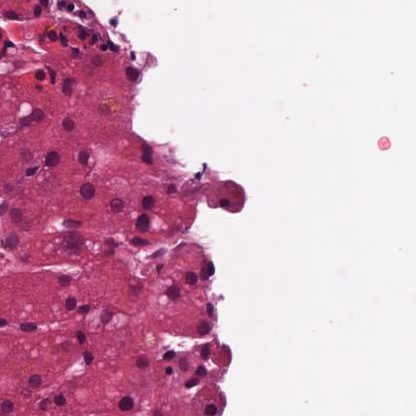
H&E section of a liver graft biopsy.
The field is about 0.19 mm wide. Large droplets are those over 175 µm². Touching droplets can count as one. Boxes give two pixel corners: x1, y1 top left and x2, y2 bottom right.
Steatosis: about 0.9% of the tissue area
Pattern: only small droplets
Droplets: 10 small fat droplets